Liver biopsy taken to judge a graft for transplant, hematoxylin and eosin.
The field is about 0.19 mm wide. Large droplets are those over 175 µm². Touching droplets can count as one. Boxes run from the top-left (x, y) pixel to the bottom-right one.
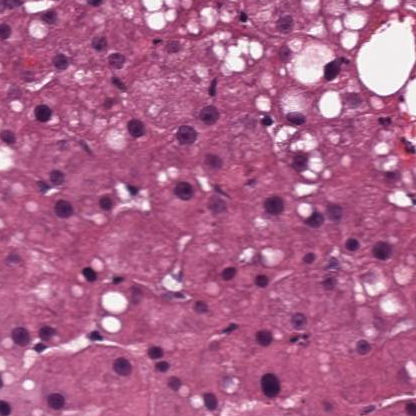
Fat droplets take up about 8% of the tissue in this field, mostly small droplets by area: 2 large droplets (about 2.4% of the tissue) and about 65 small droplets.
The large droplets:
(289, 45) to (329, 81)
(357, 20) to (414, 93)